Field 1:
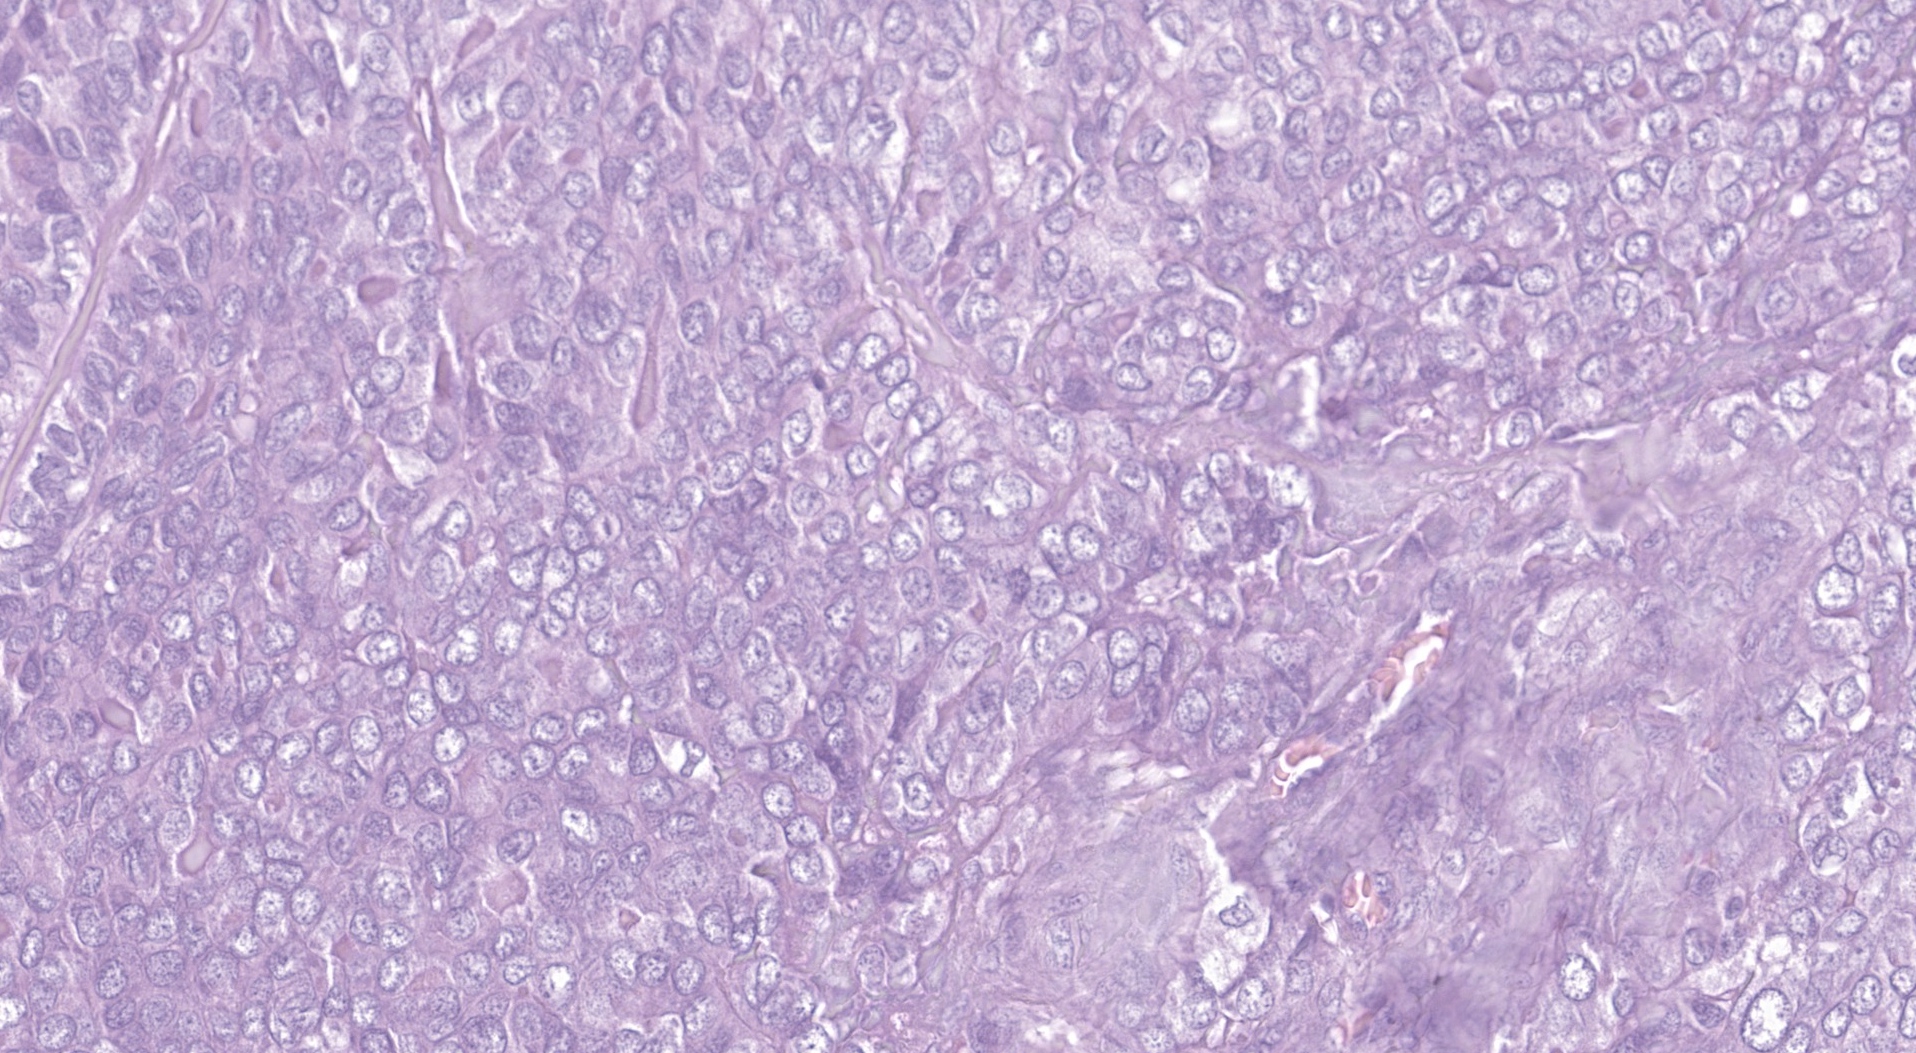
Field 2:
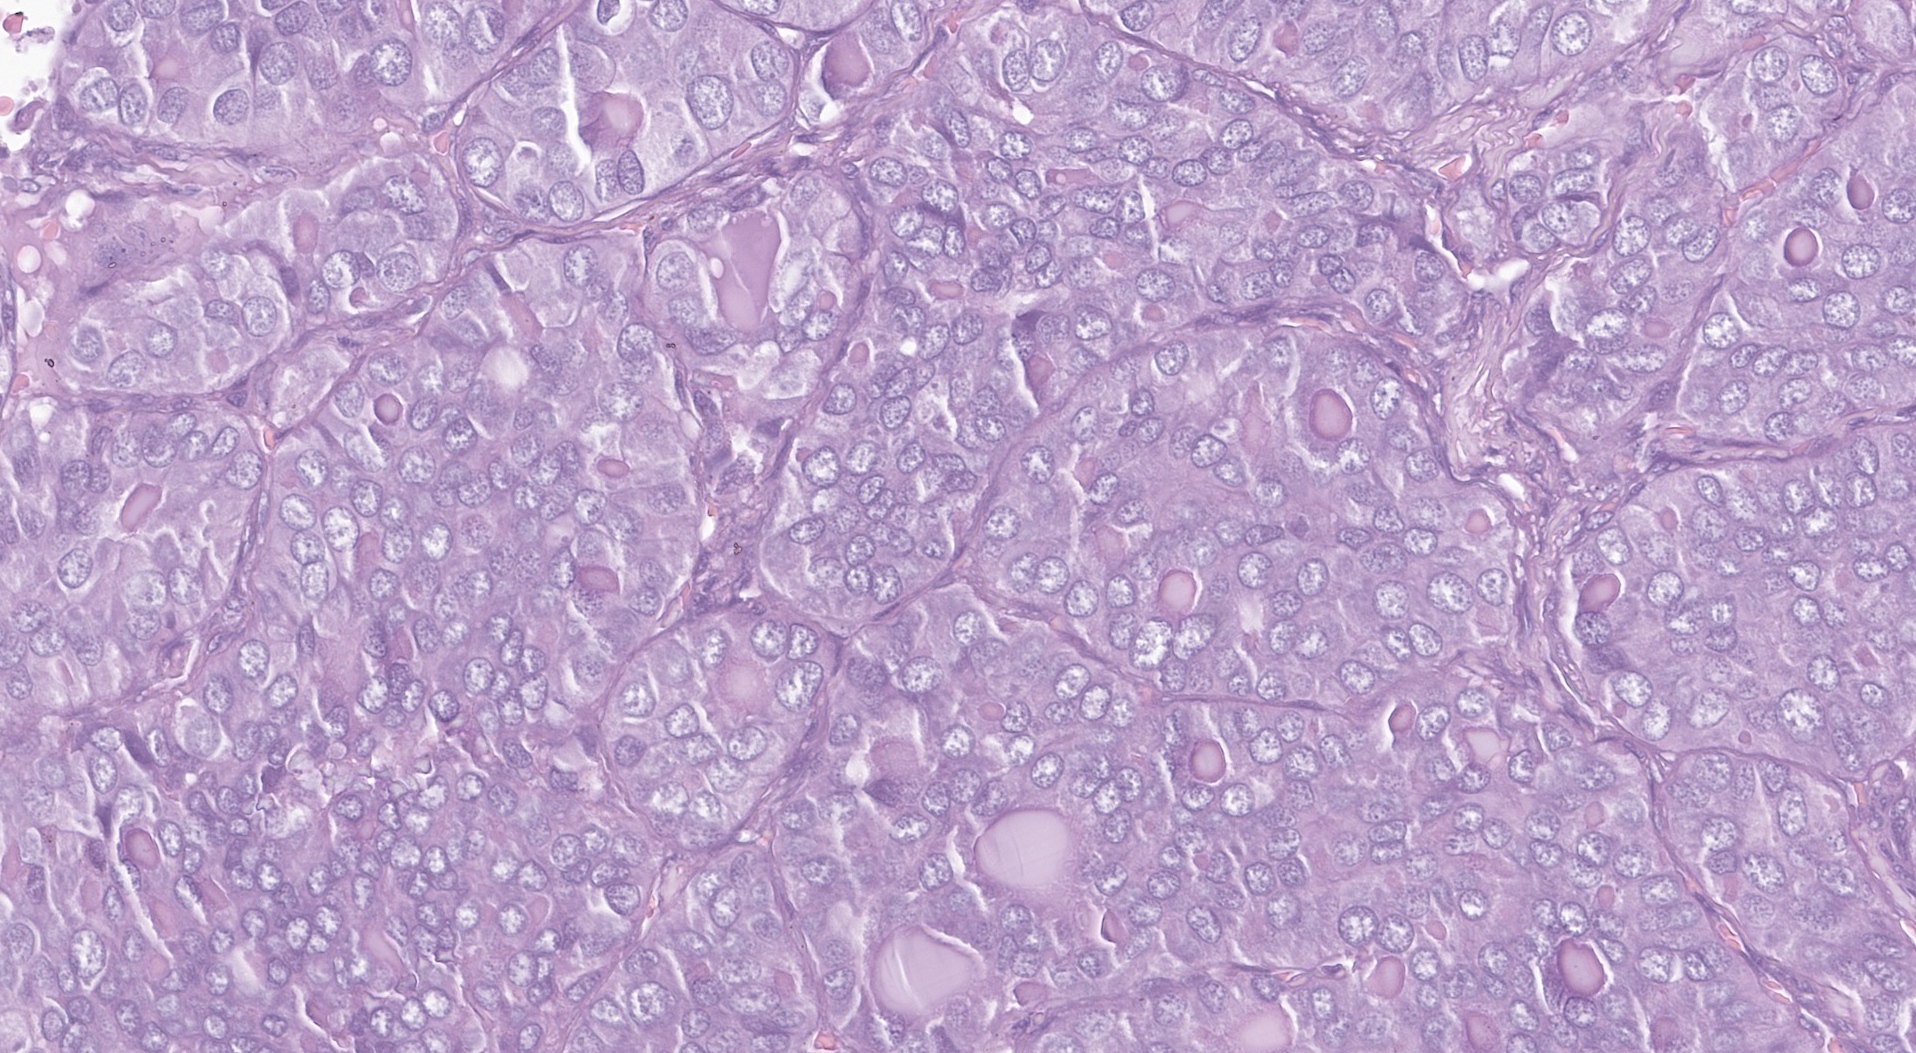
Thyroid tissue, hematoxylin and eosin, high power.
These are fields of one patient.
The appearance is that of papillary thyroid carcinoma.